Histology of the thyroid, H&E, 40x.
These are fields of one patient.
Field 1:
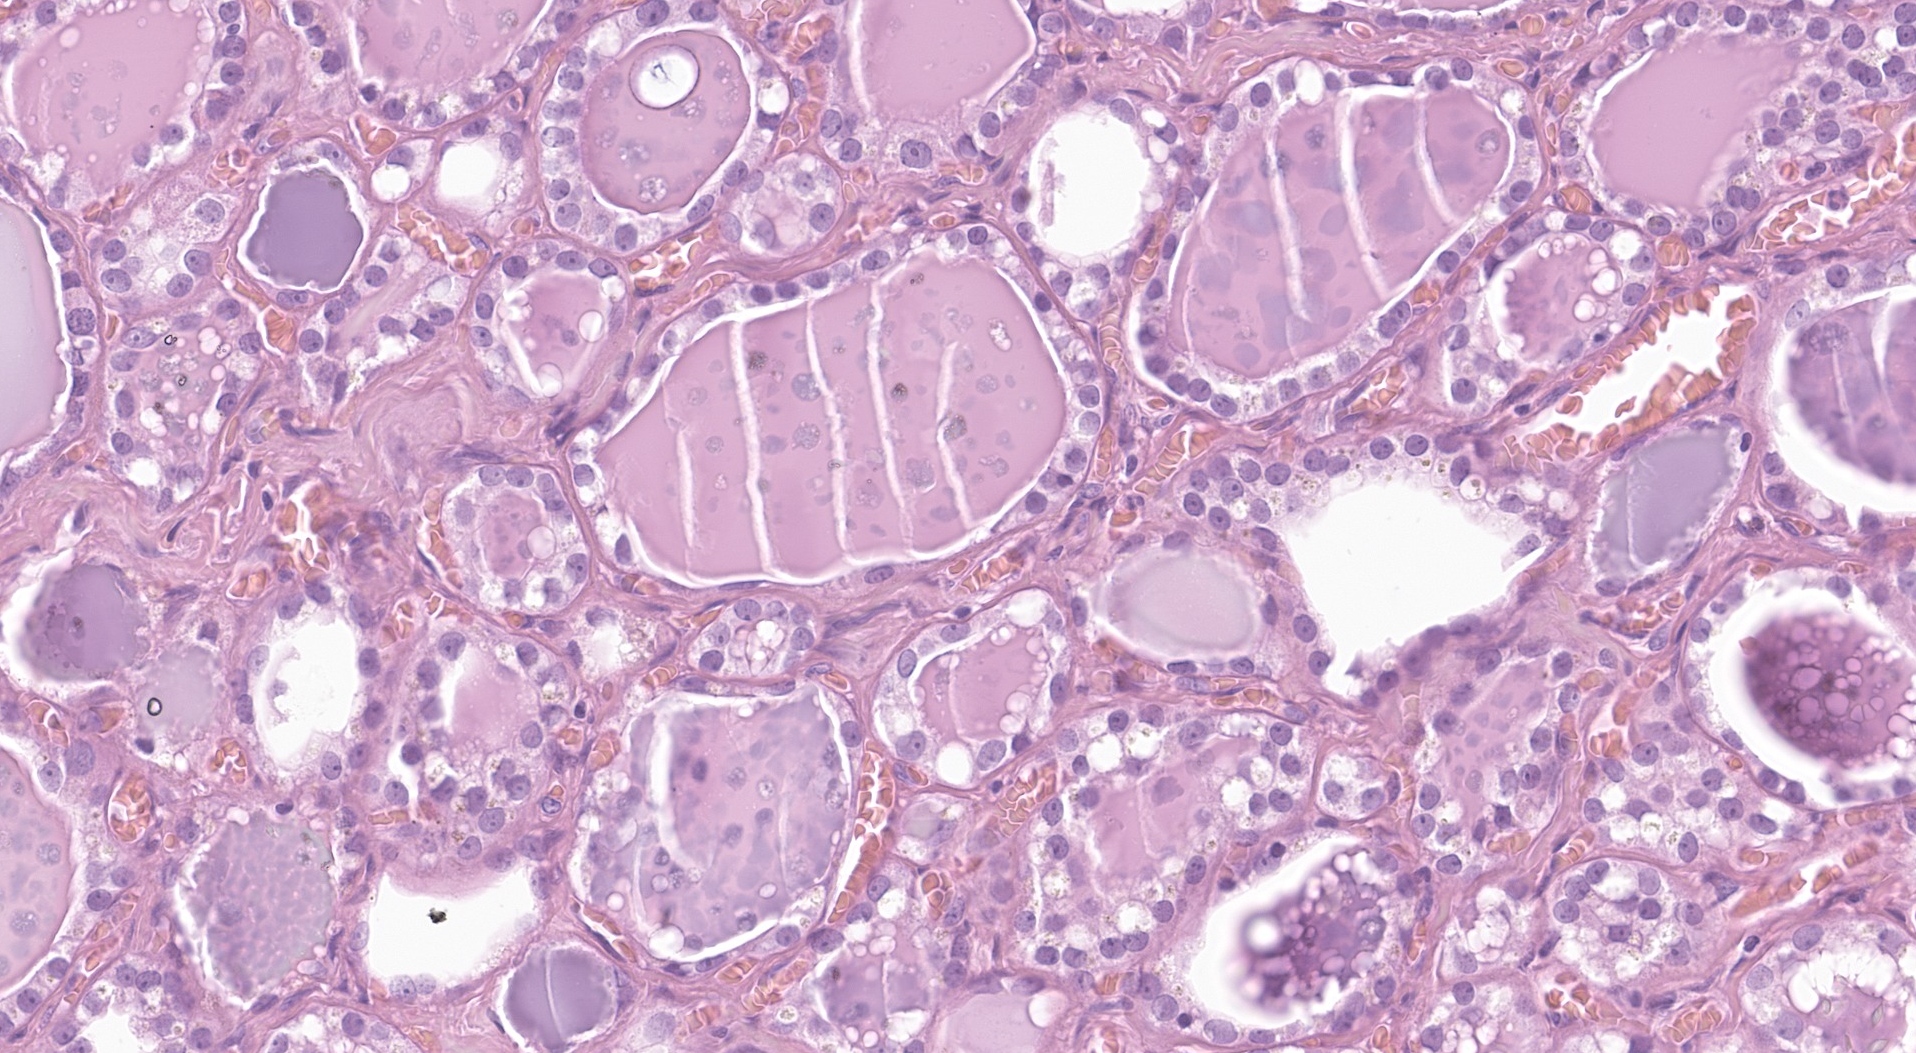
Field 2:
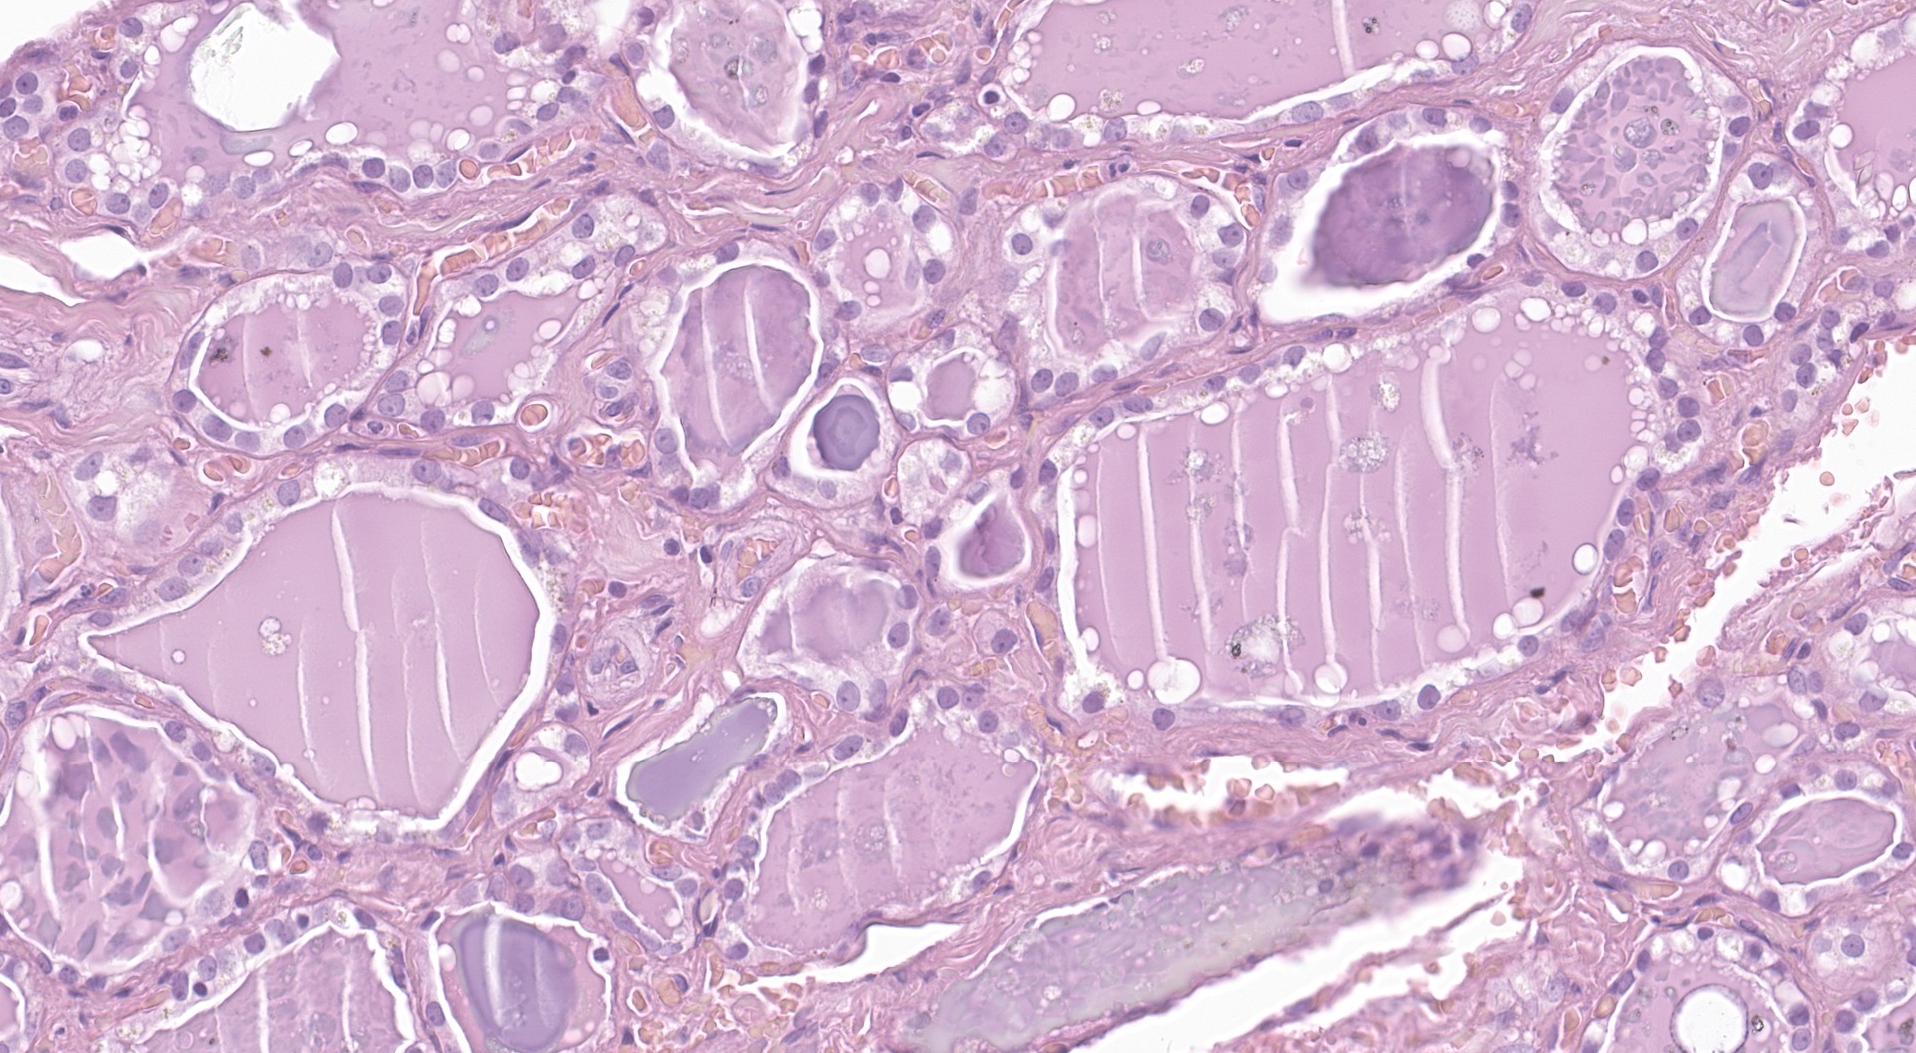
Microscopy: no sign of papillary carcinoma.